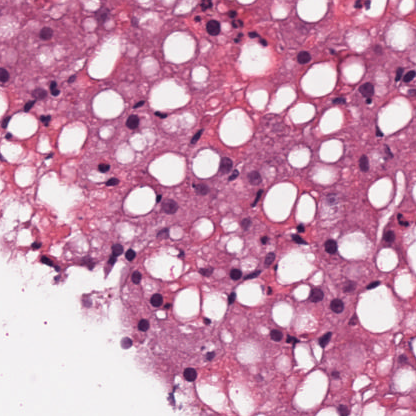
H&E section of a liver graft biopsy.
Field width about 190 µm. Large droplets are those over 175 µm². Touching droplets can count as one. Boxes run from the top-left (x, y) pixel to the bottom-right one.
Fat droplets take up about 19% of the tissue in this field, a mix of large and small droplets: 11 large droplets (about 8% of the tissue) and about 55 small droplets.
The large droplets:
(90, 32) to (122, 77)
(147, 153) to (189, 183)
(151, 81) to (188, 110)
(176, 287) to (222, 319)
(220, 110) to (253, 146)
(263, 183) to (295, 224)
(280, 247) to (308, 283)
(292, 345) to (323, 412)
(301, 62) to (338, 95)
(358, 289) to (394, 329)
(375, 100) to (413, 134)